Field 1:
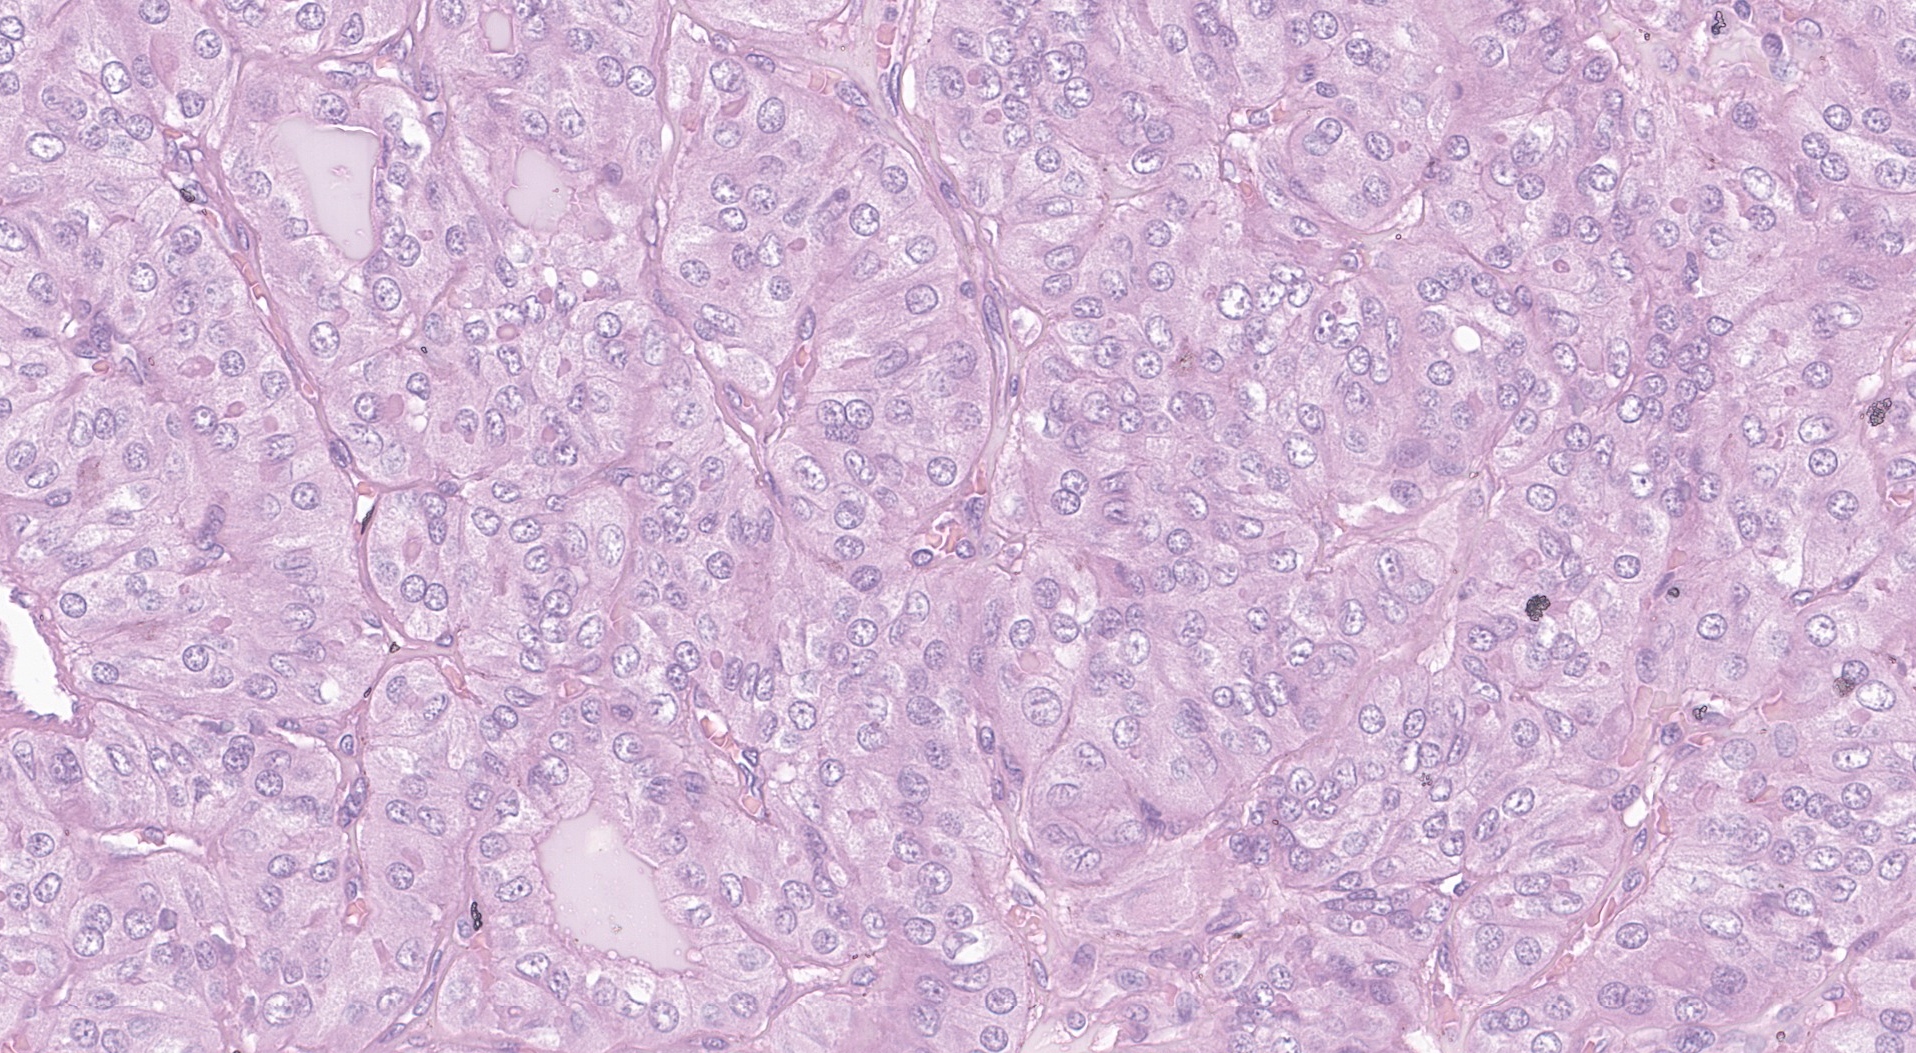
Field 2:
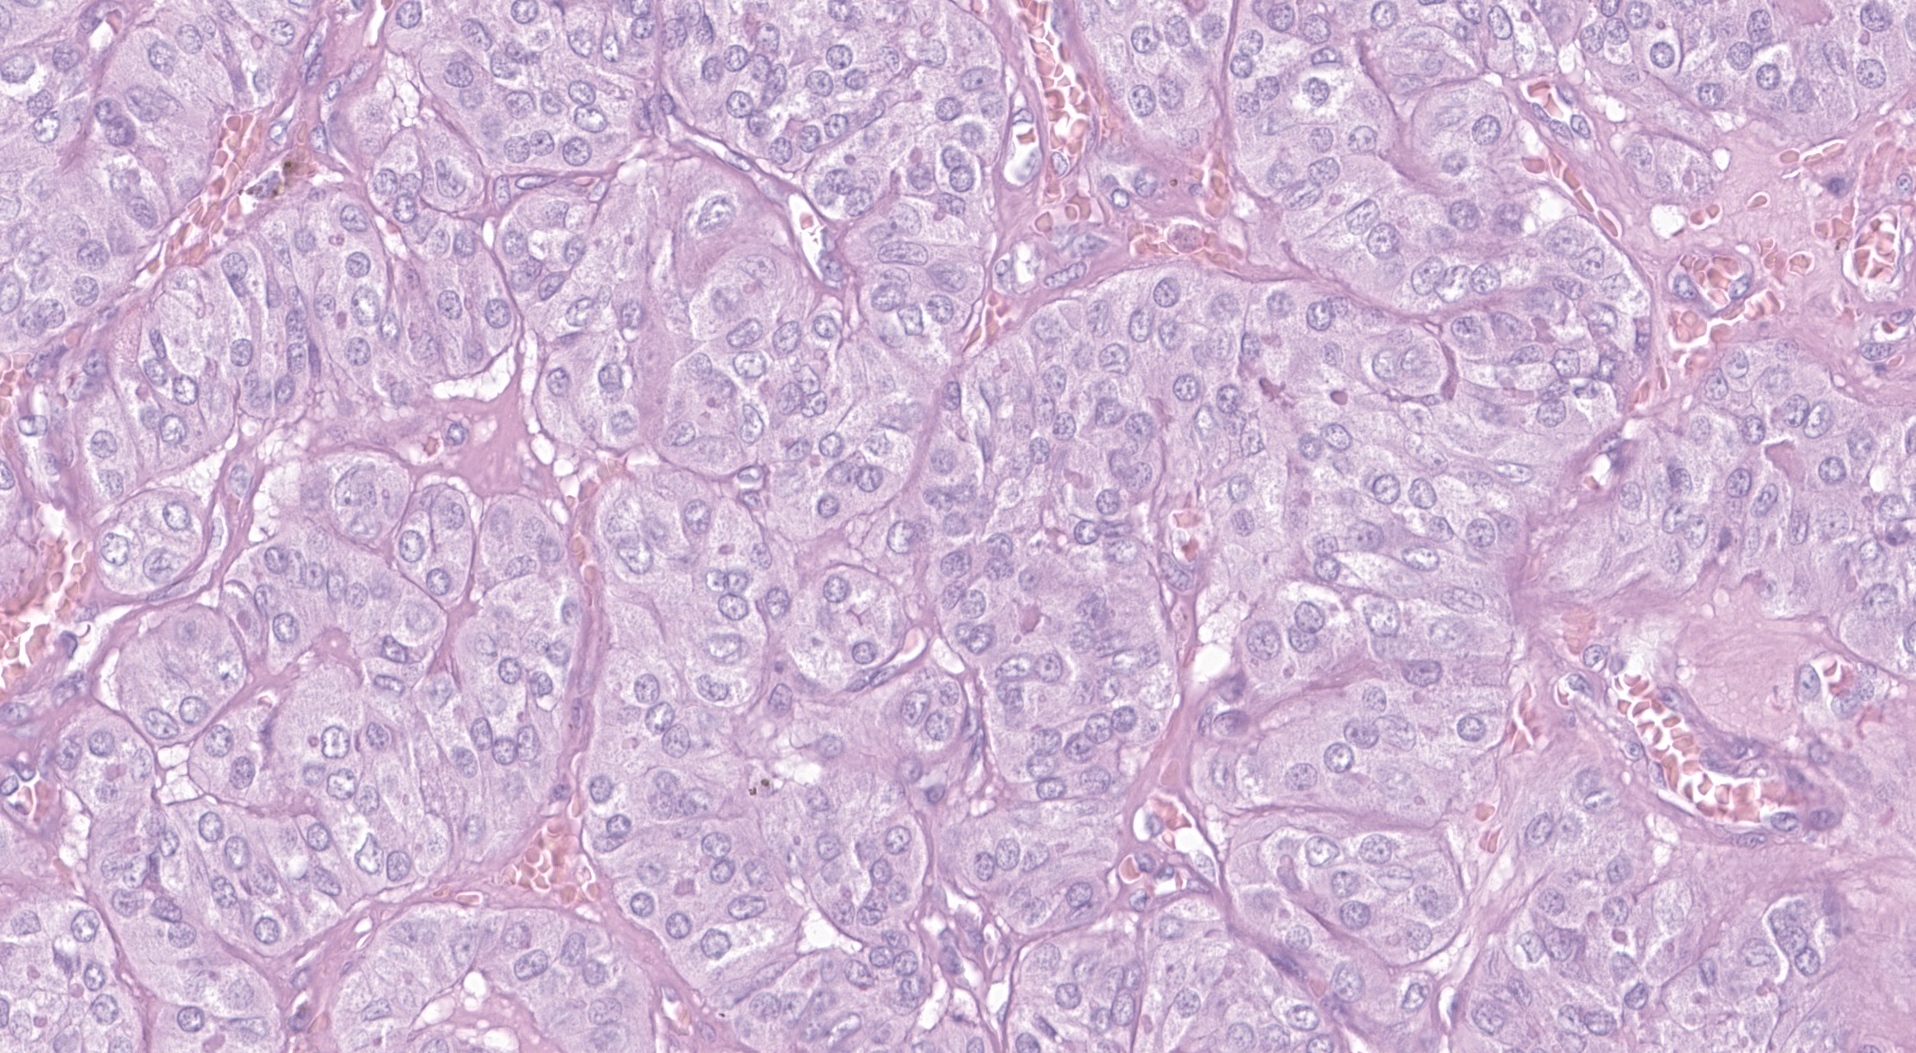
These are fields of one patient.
Thyroid, H&E.
Field 1: features of papillary thyroid carcinoma.
Field 2: features of papillary thyroid carcinoma.